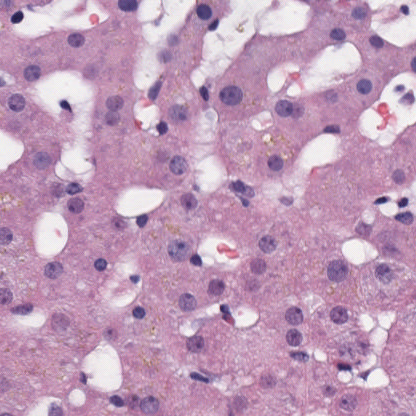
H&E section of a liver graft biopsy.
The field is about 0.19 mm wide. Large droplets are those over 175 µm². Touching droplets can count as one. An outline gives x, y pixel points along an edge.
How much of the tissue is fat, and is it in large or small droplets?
Under 0.5%.
Only small droplets, 5 in all.